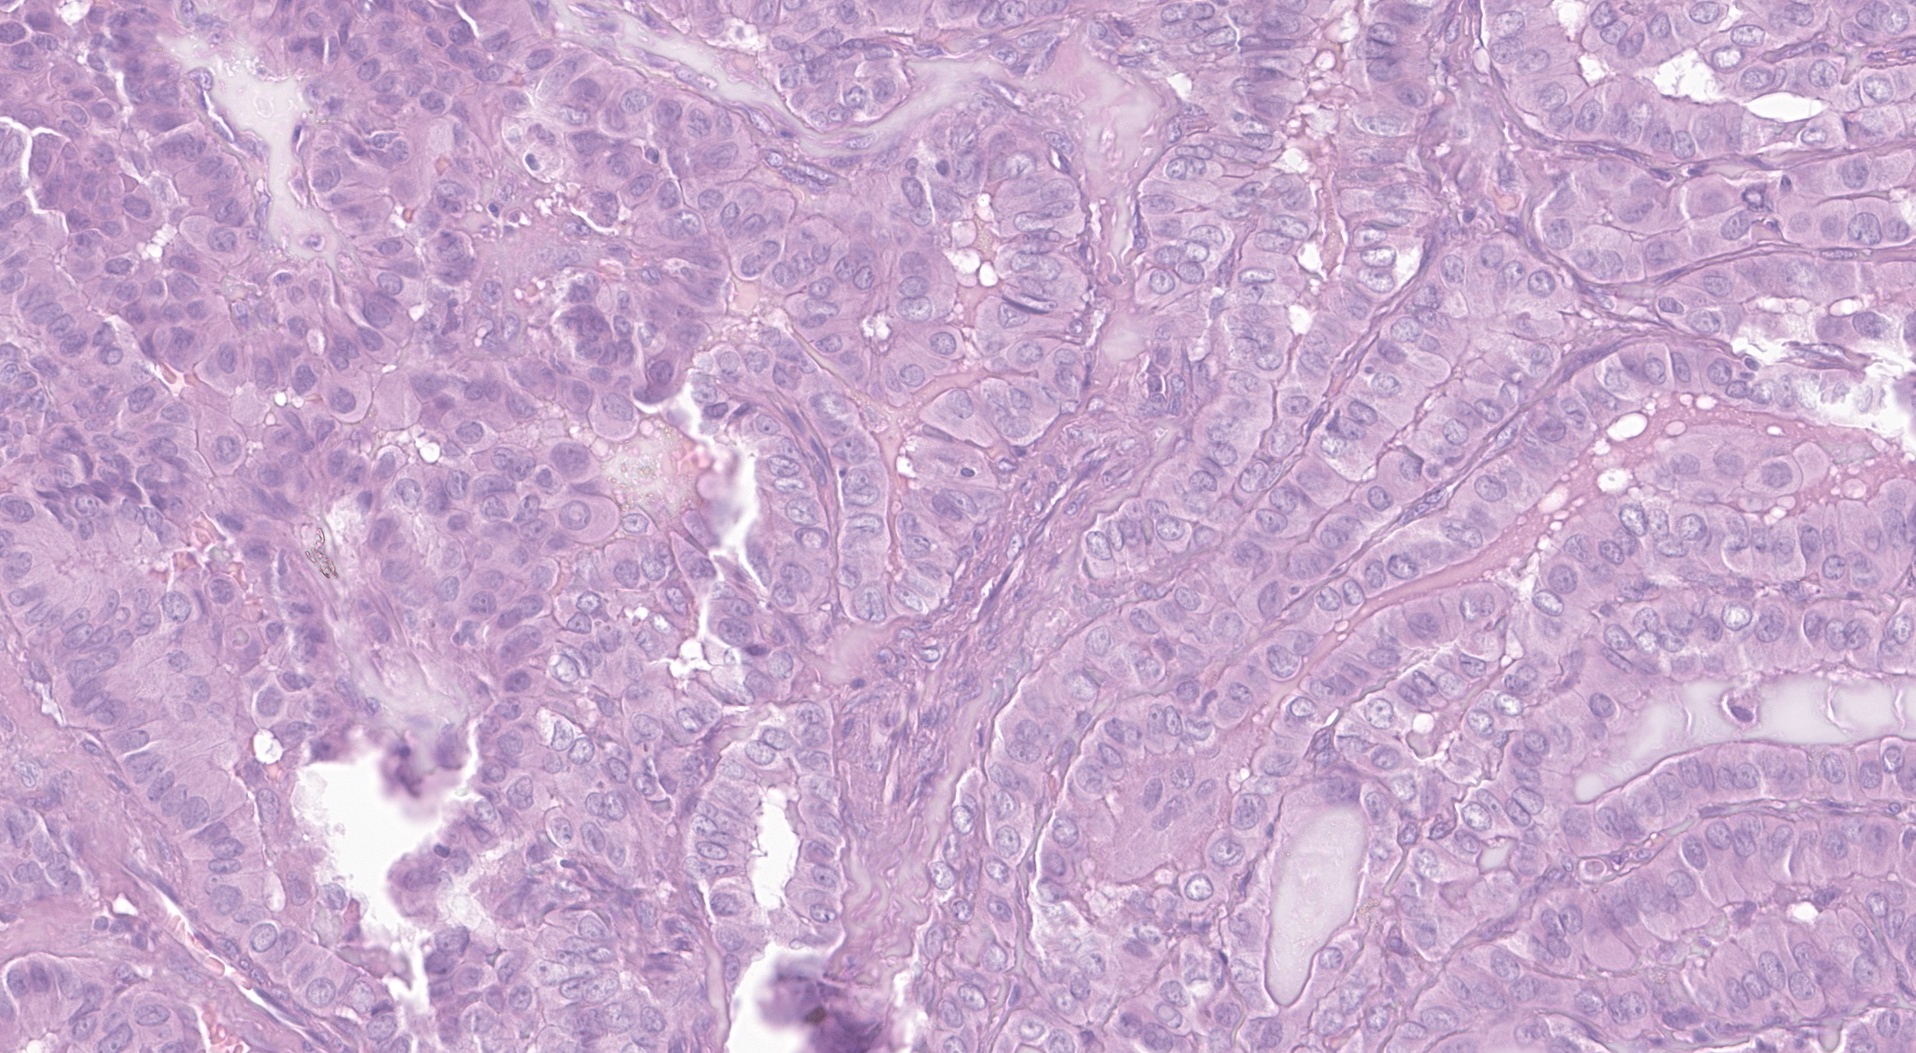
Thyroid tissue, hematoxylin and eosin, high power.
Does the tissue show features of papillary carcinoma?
Yes. The tissue shows features of papillary thyroid carcinoma.